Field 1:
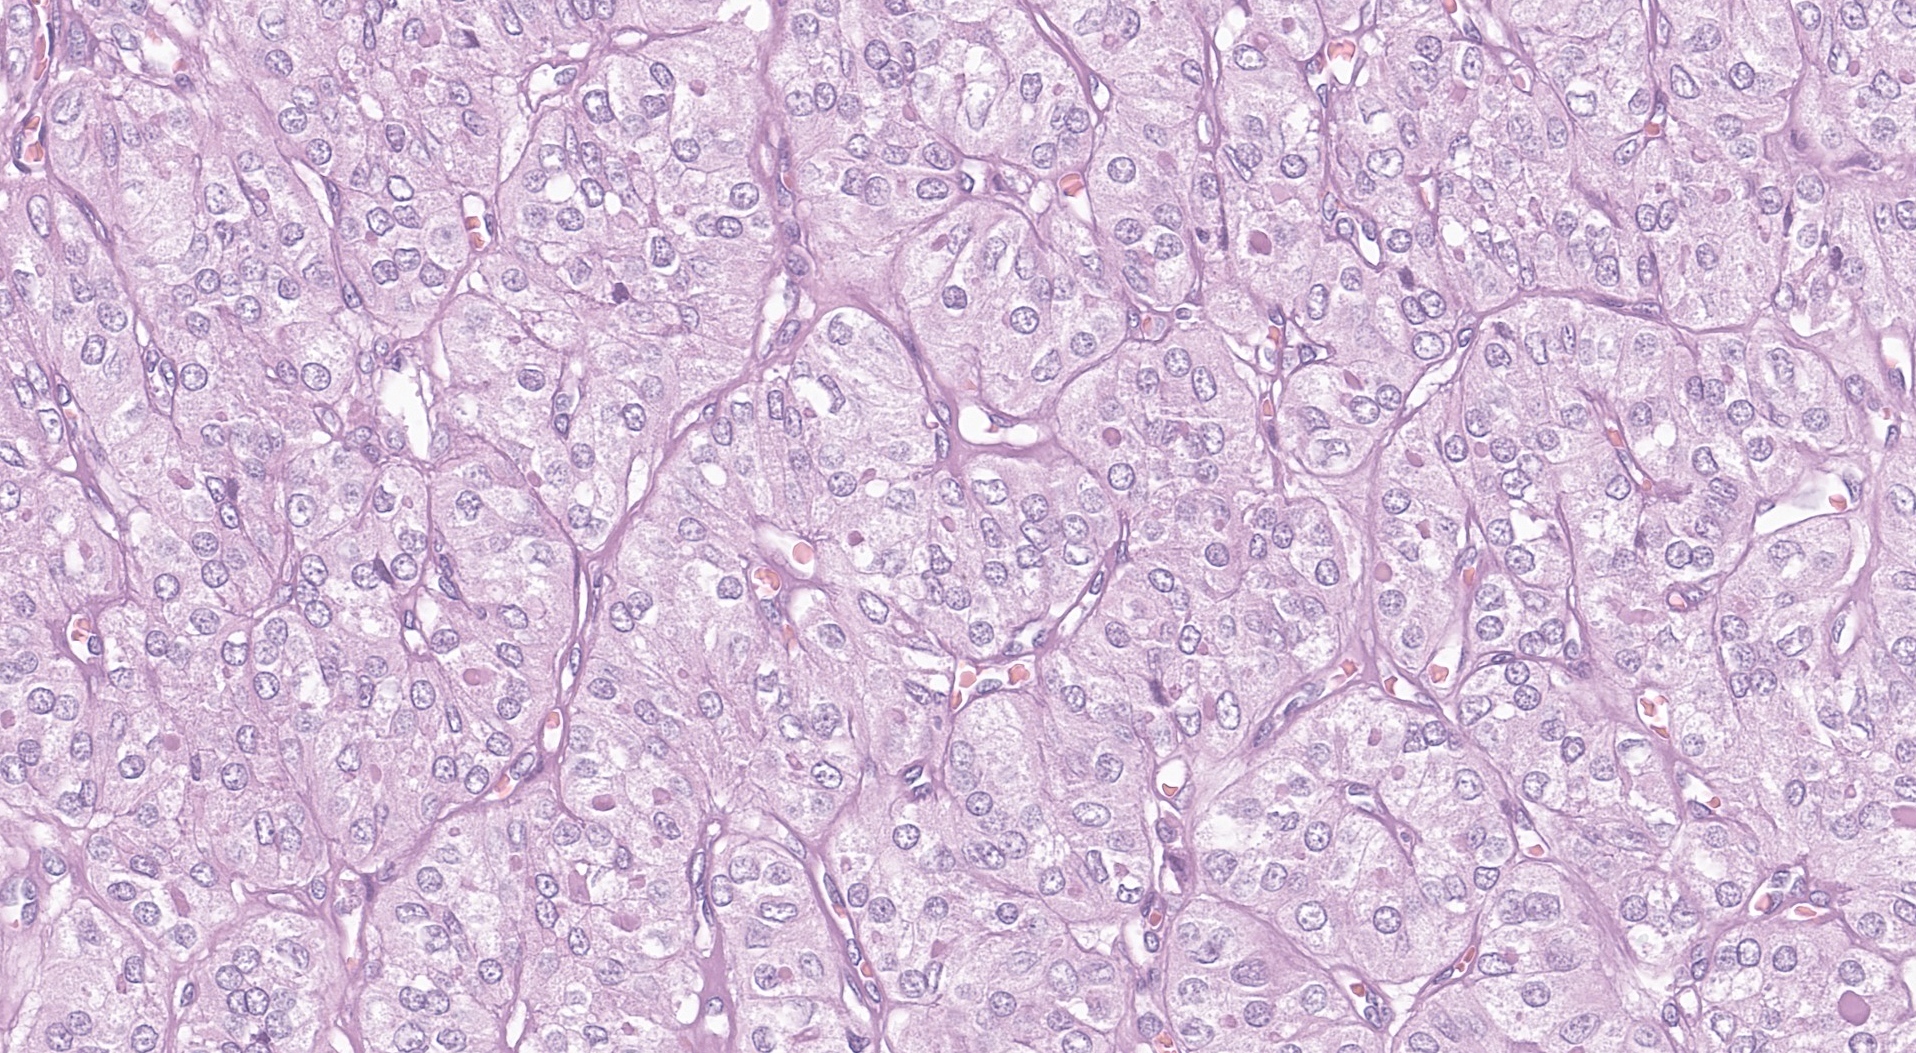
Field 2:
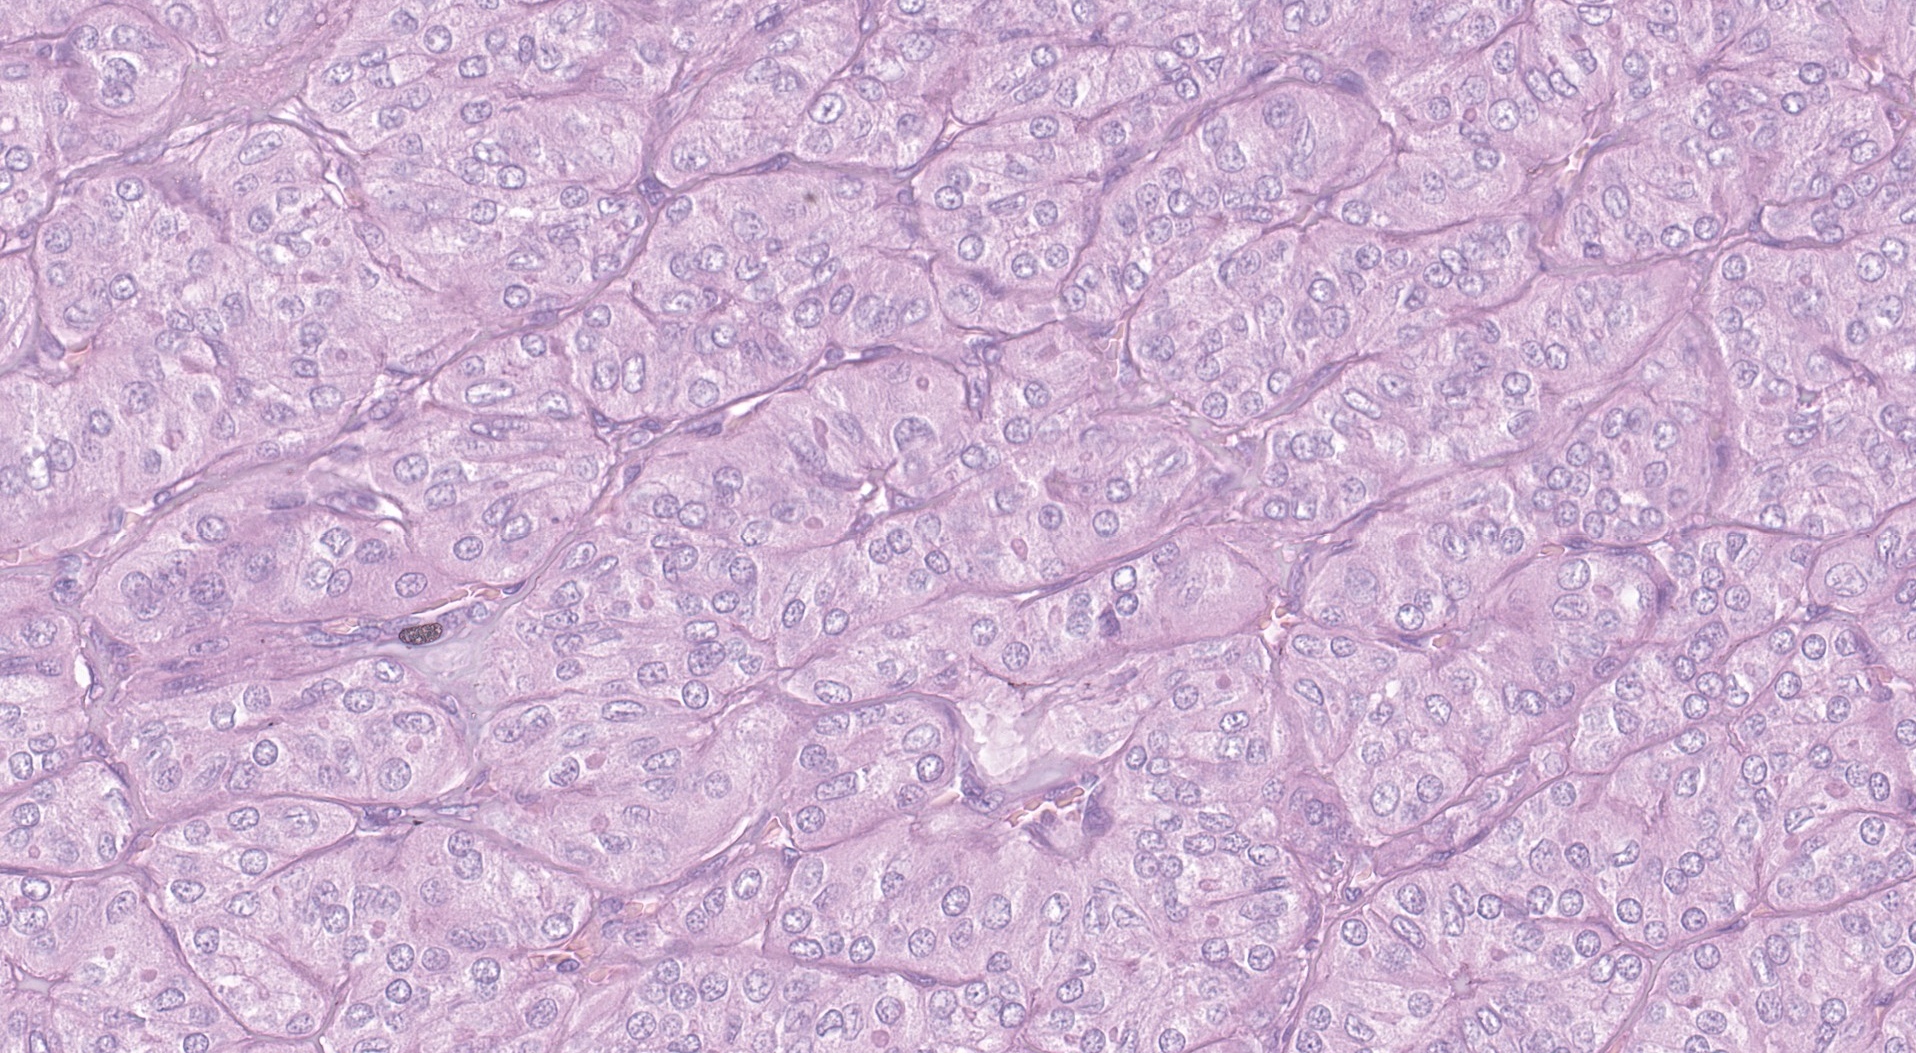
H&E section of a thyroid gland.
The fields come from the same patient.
Impression: features of papillary thyroid carcinoma (PTC).